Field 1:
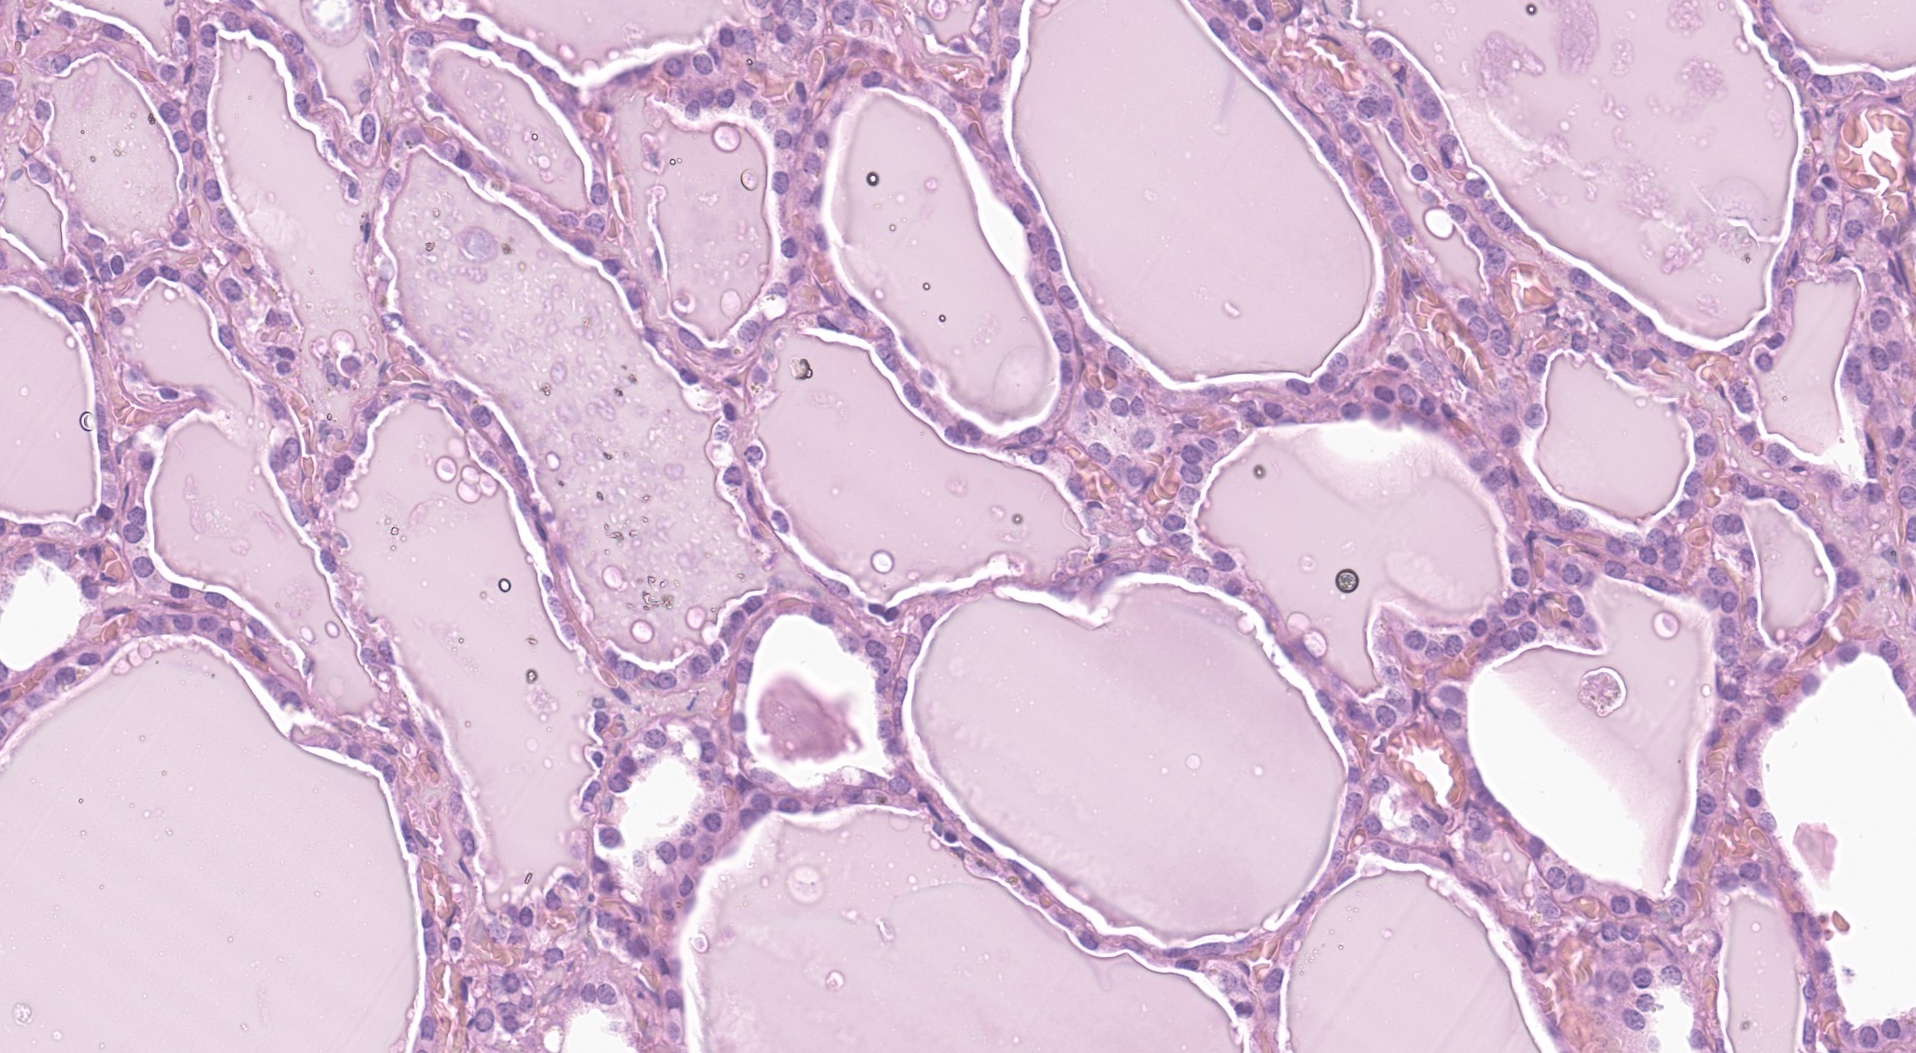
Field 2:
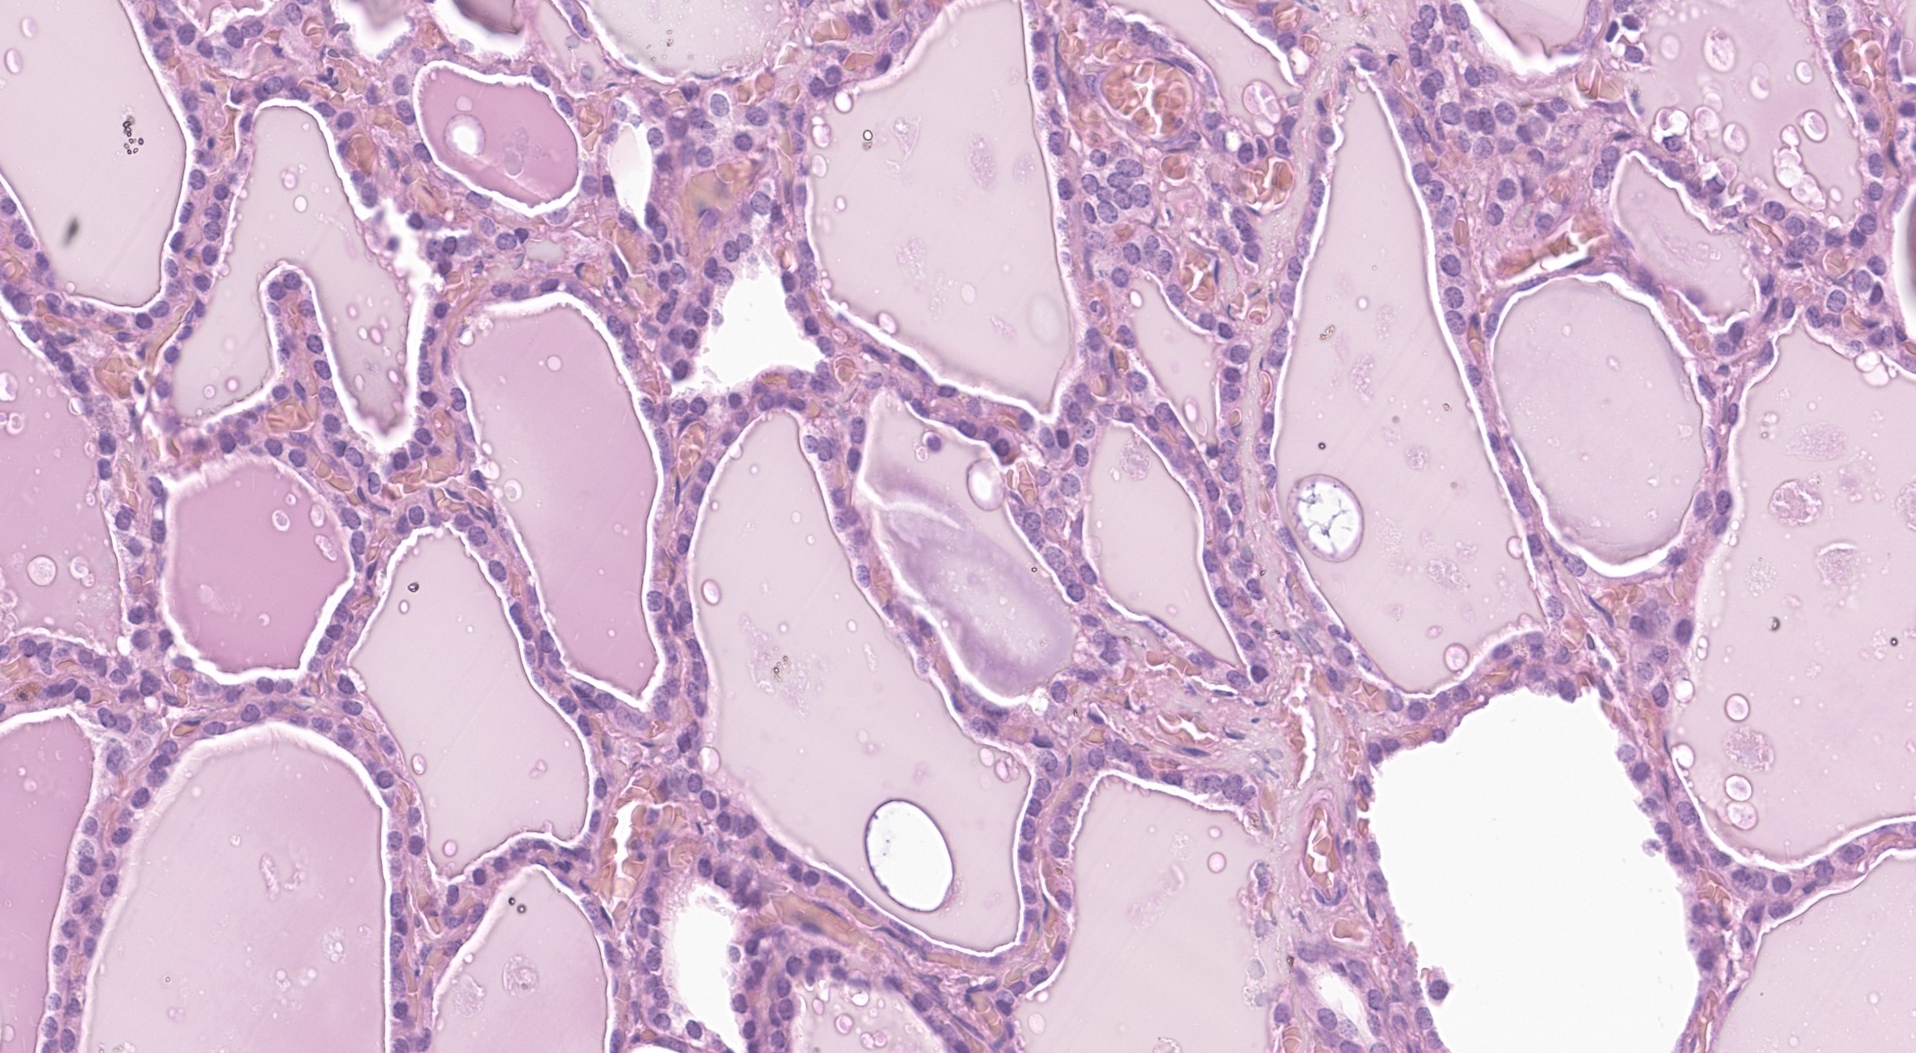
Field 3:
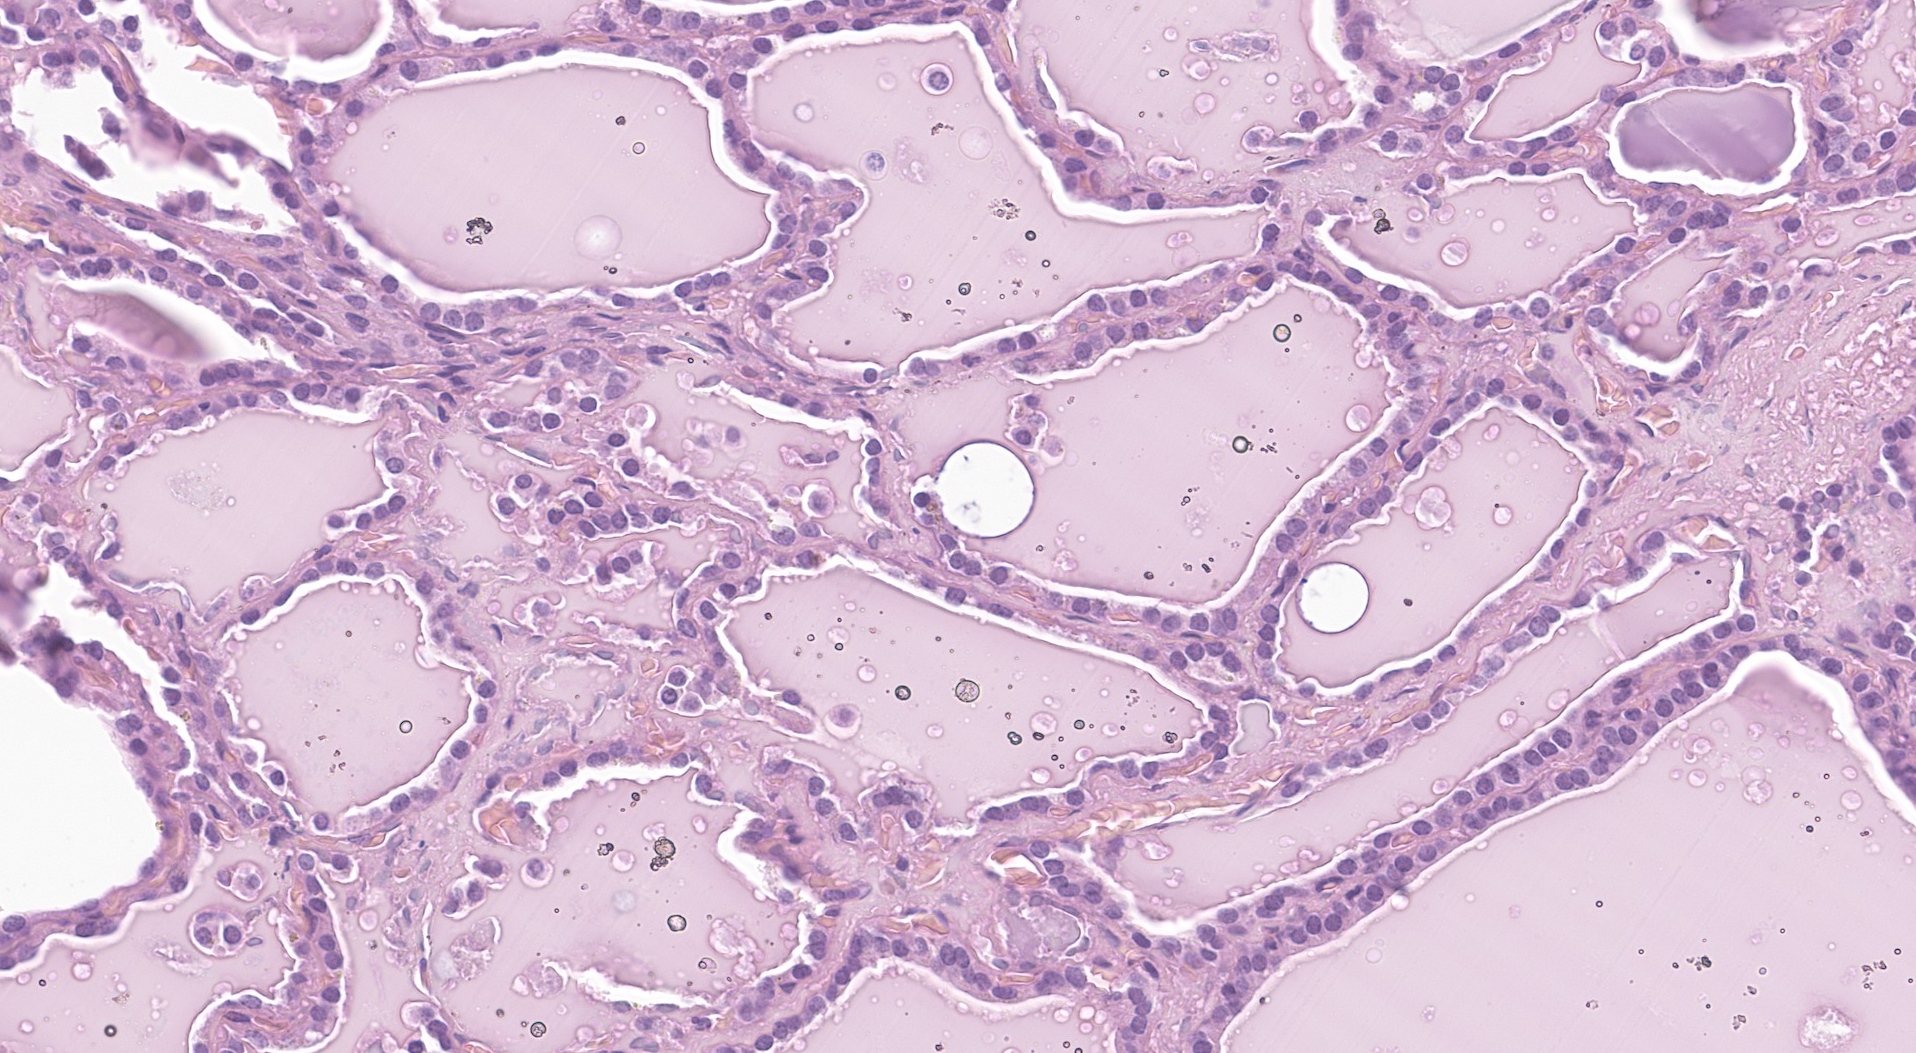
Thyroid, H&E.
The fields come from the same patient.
Features of papillary thyroid carcinoma are not seen.